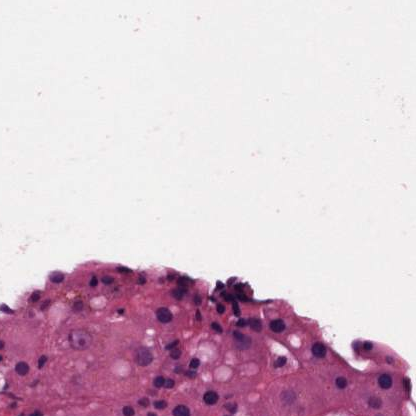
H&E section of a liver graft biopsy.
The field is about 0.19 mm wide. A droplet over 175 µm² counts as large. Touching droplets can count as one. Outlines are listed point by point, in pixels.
Fat droplets take up about 2% of the tissue in this field, only small droplets, 8 in all.